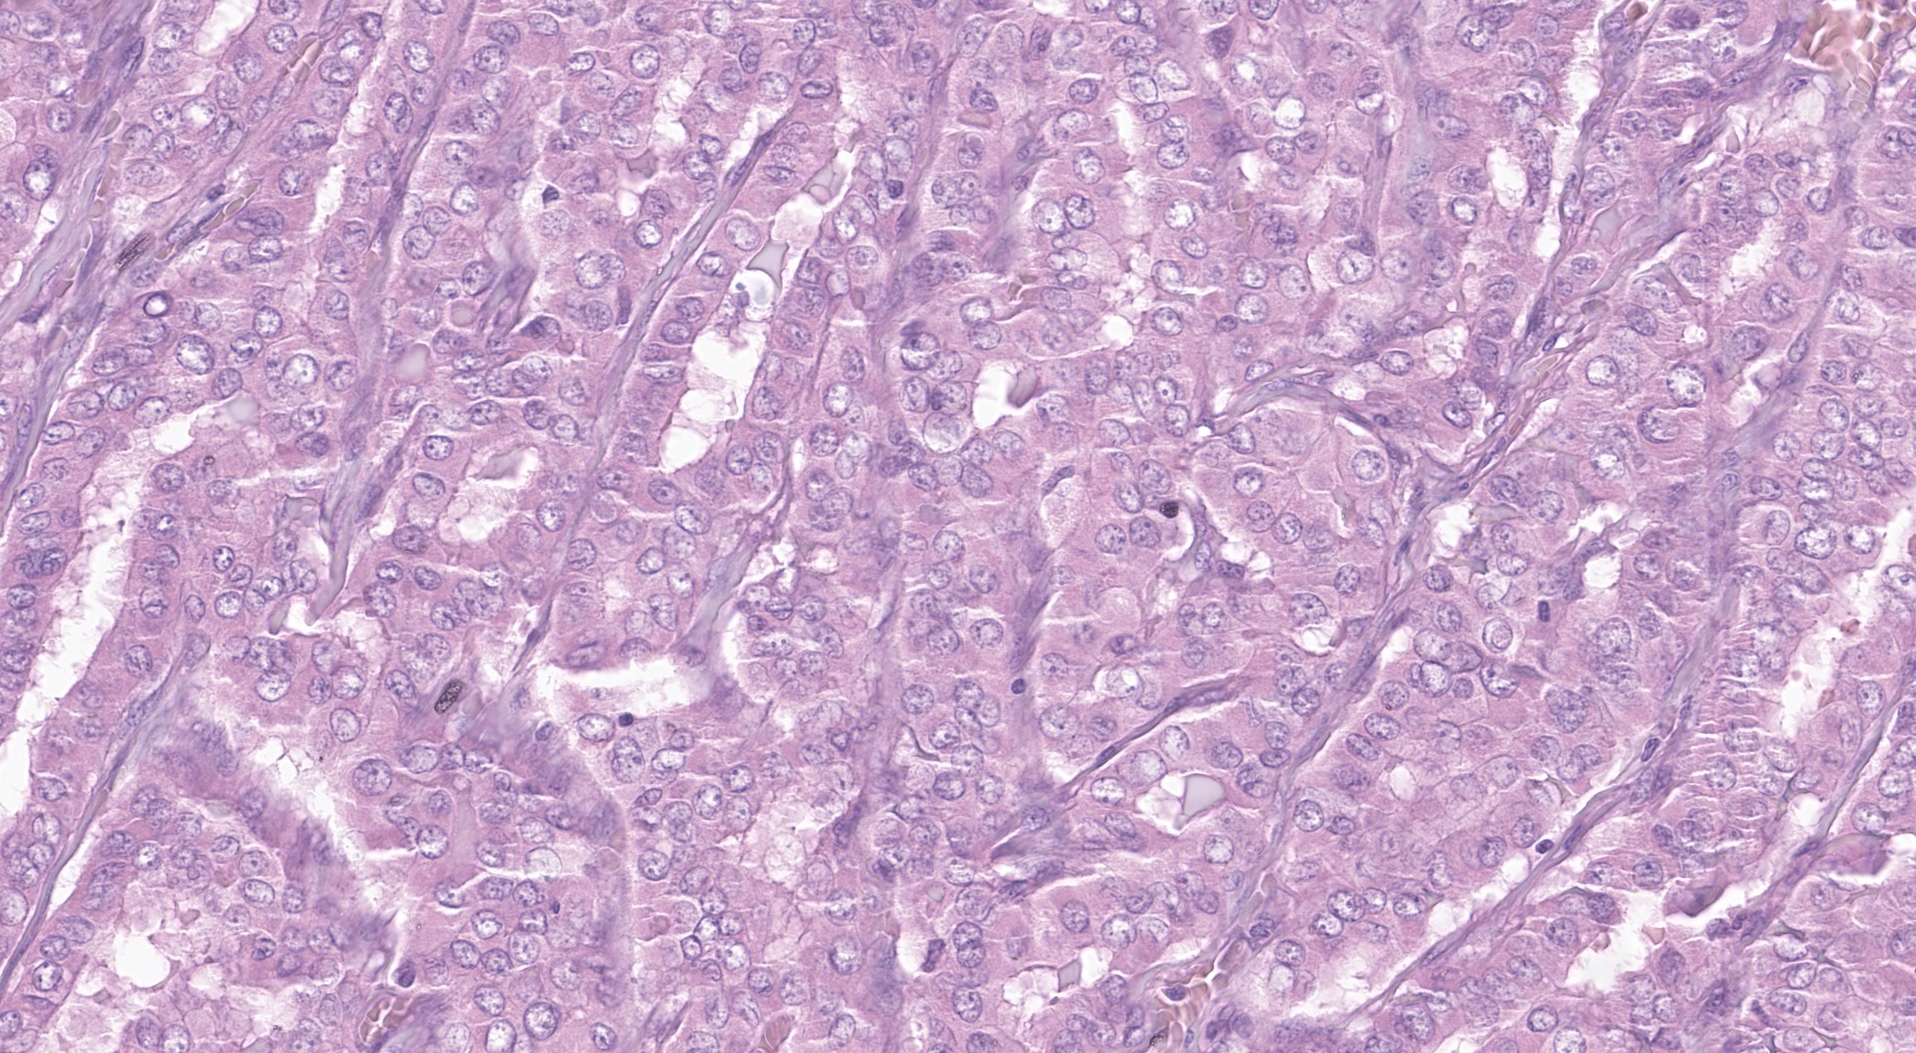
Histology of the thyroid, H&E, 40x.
Impression: features of papillary thyroid carcinoma (PTC).